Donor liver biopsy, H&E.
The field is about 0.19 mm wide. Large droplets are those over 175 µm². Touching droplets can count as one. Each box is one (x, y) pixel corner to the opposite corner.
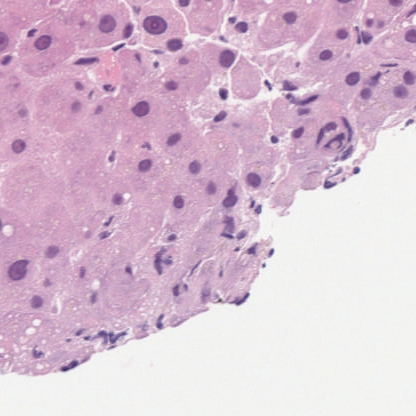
Fat droplets take up under 0.5% of the tissue in this field, only small droplets, about 20 in all.